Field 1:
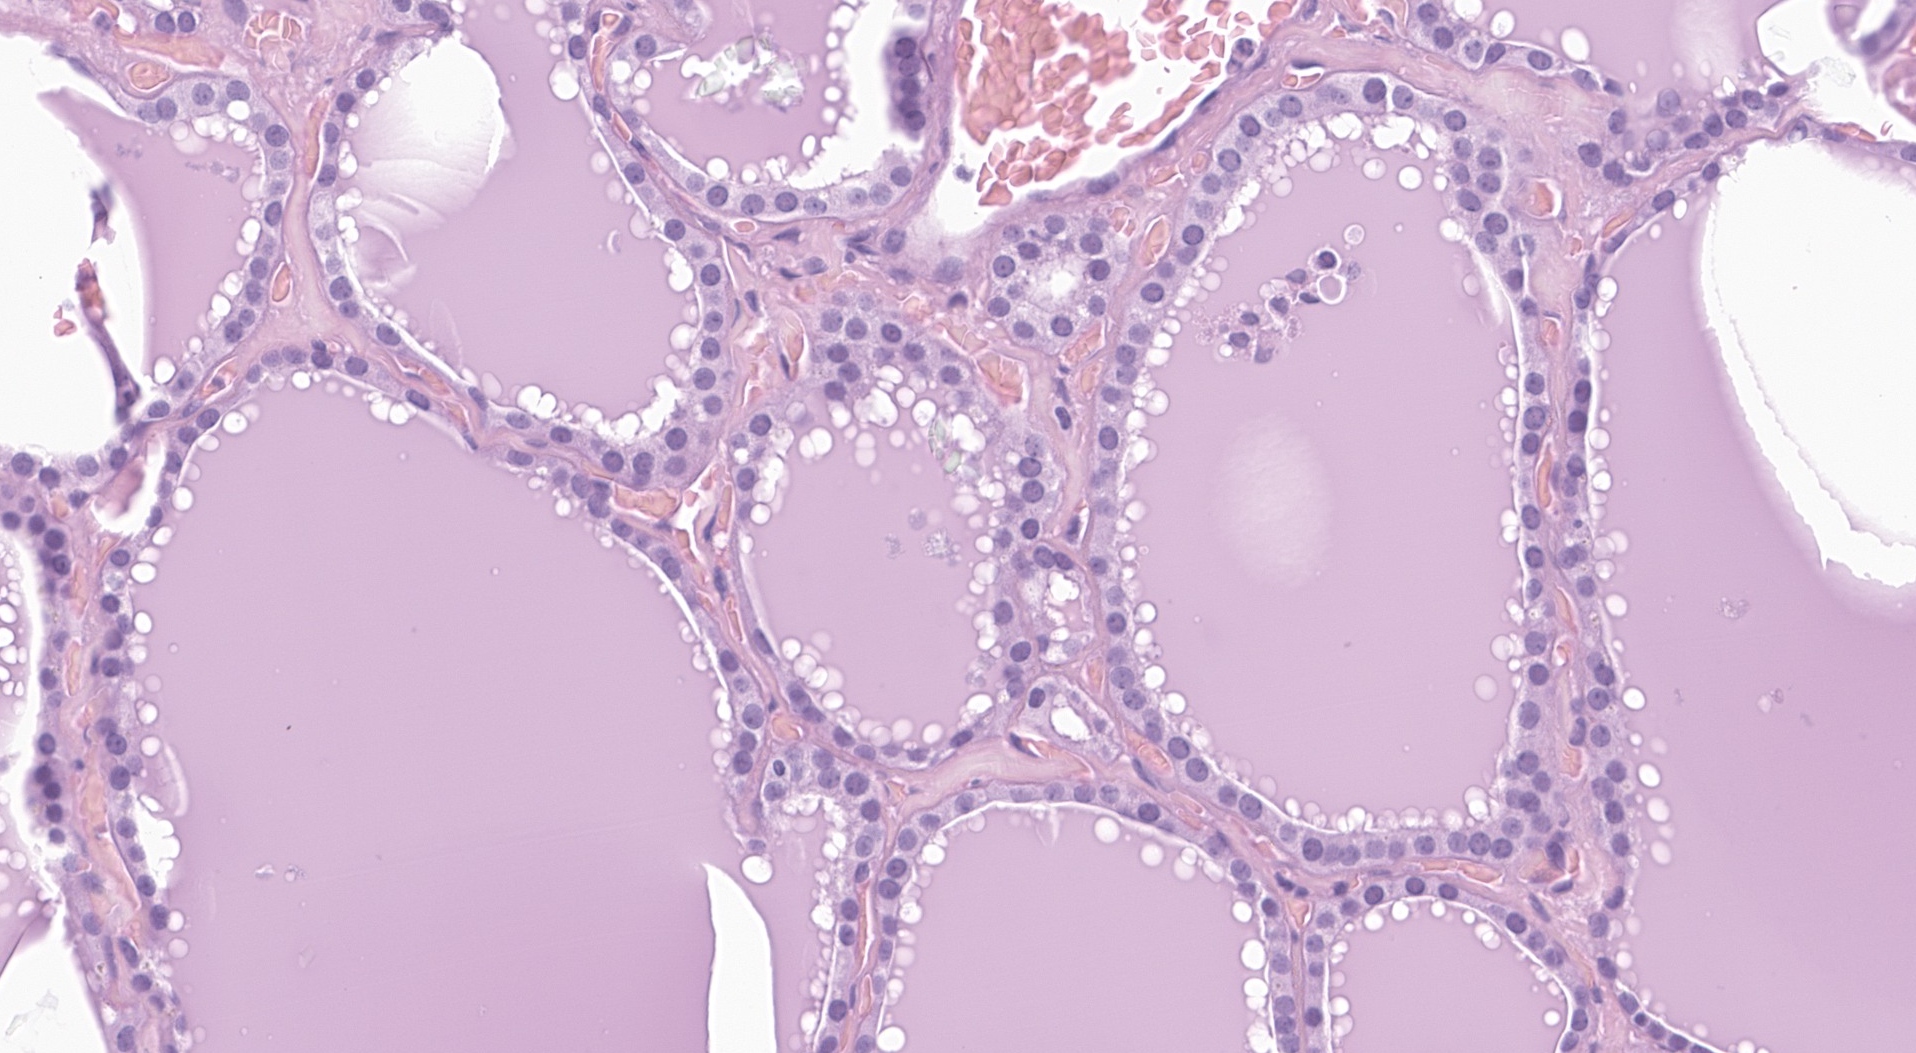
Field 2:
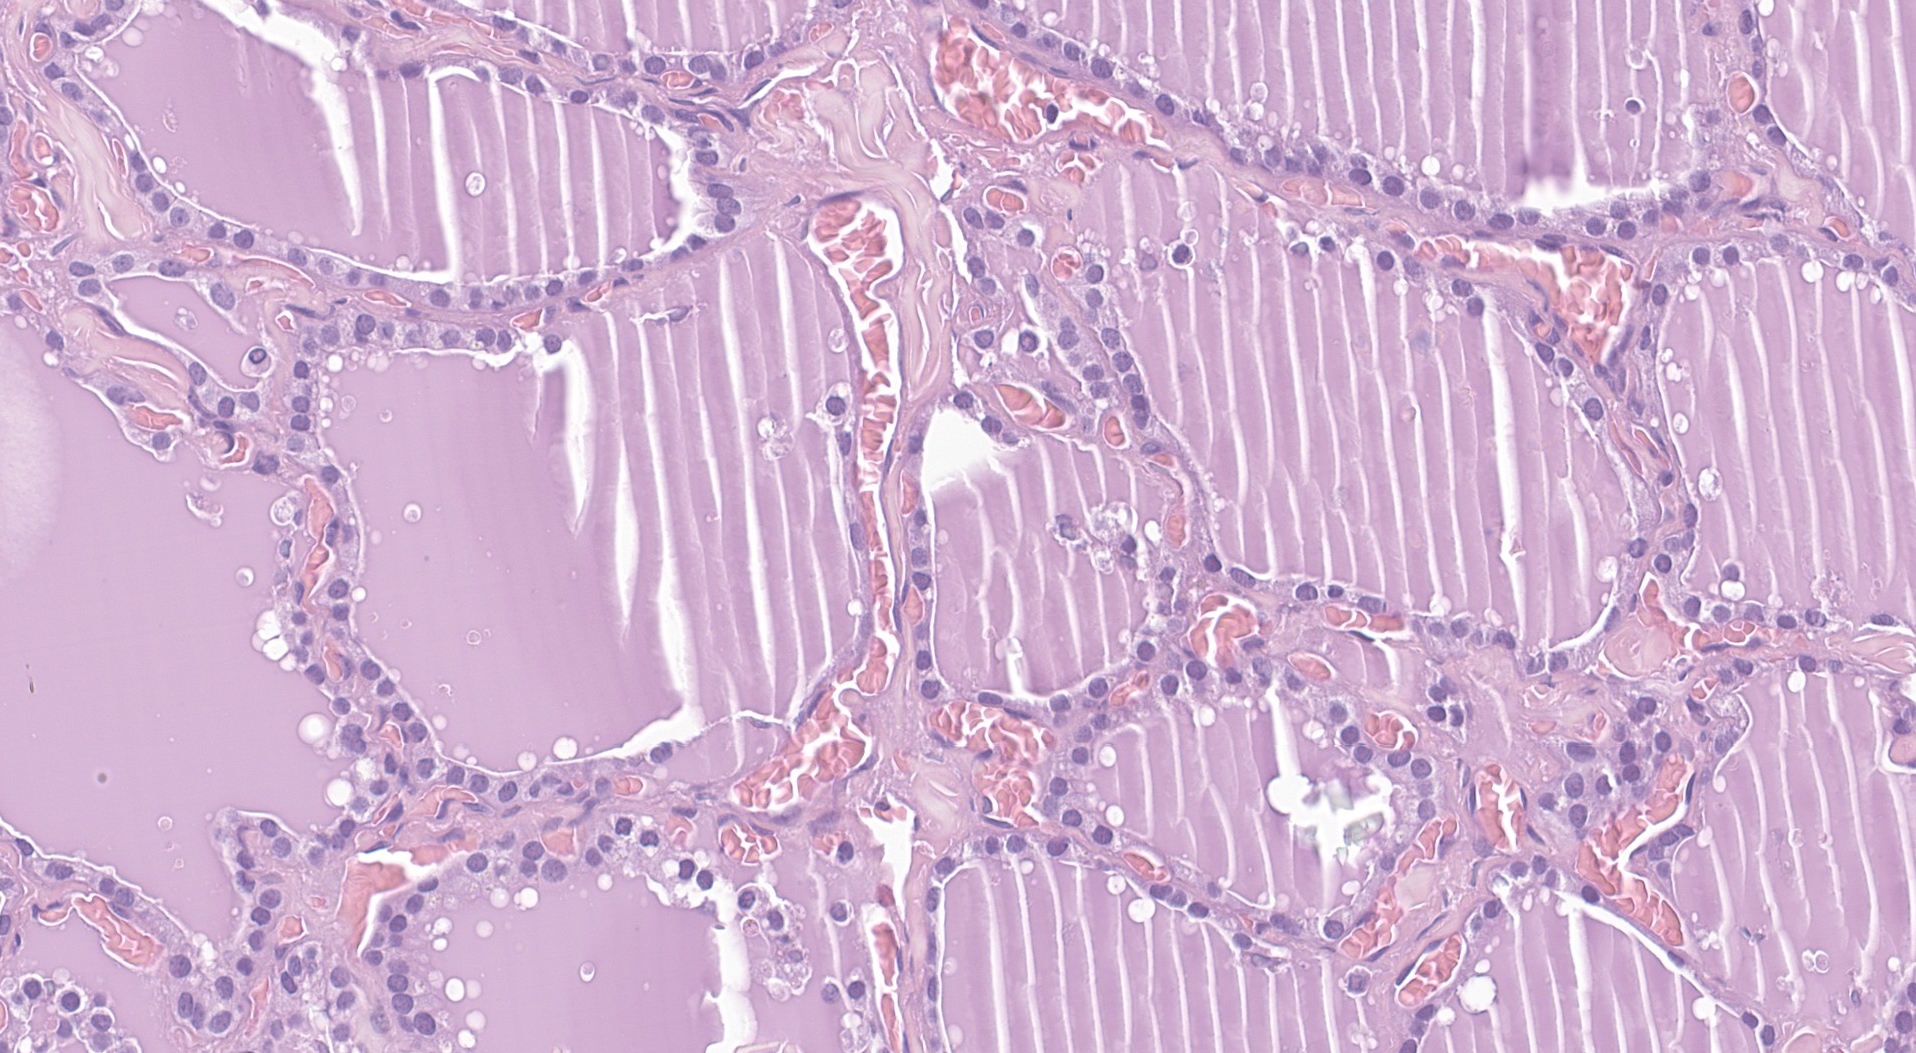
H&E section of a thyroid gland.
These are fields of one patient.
Impression: no sign of papillary carcinoma.